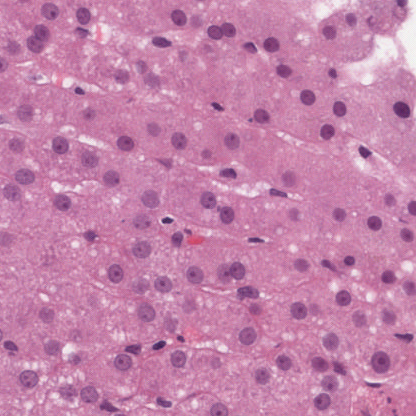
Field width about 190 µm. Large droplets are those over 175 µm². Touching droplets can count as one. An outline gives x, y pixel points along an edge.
Liver biopsy taken to judge a graft for transplant, hematoxylin and eosin.
Steatosis: under 0.5% of the tissue area
Pattern: only small droplets
Droplets: about 20 small fat droplets